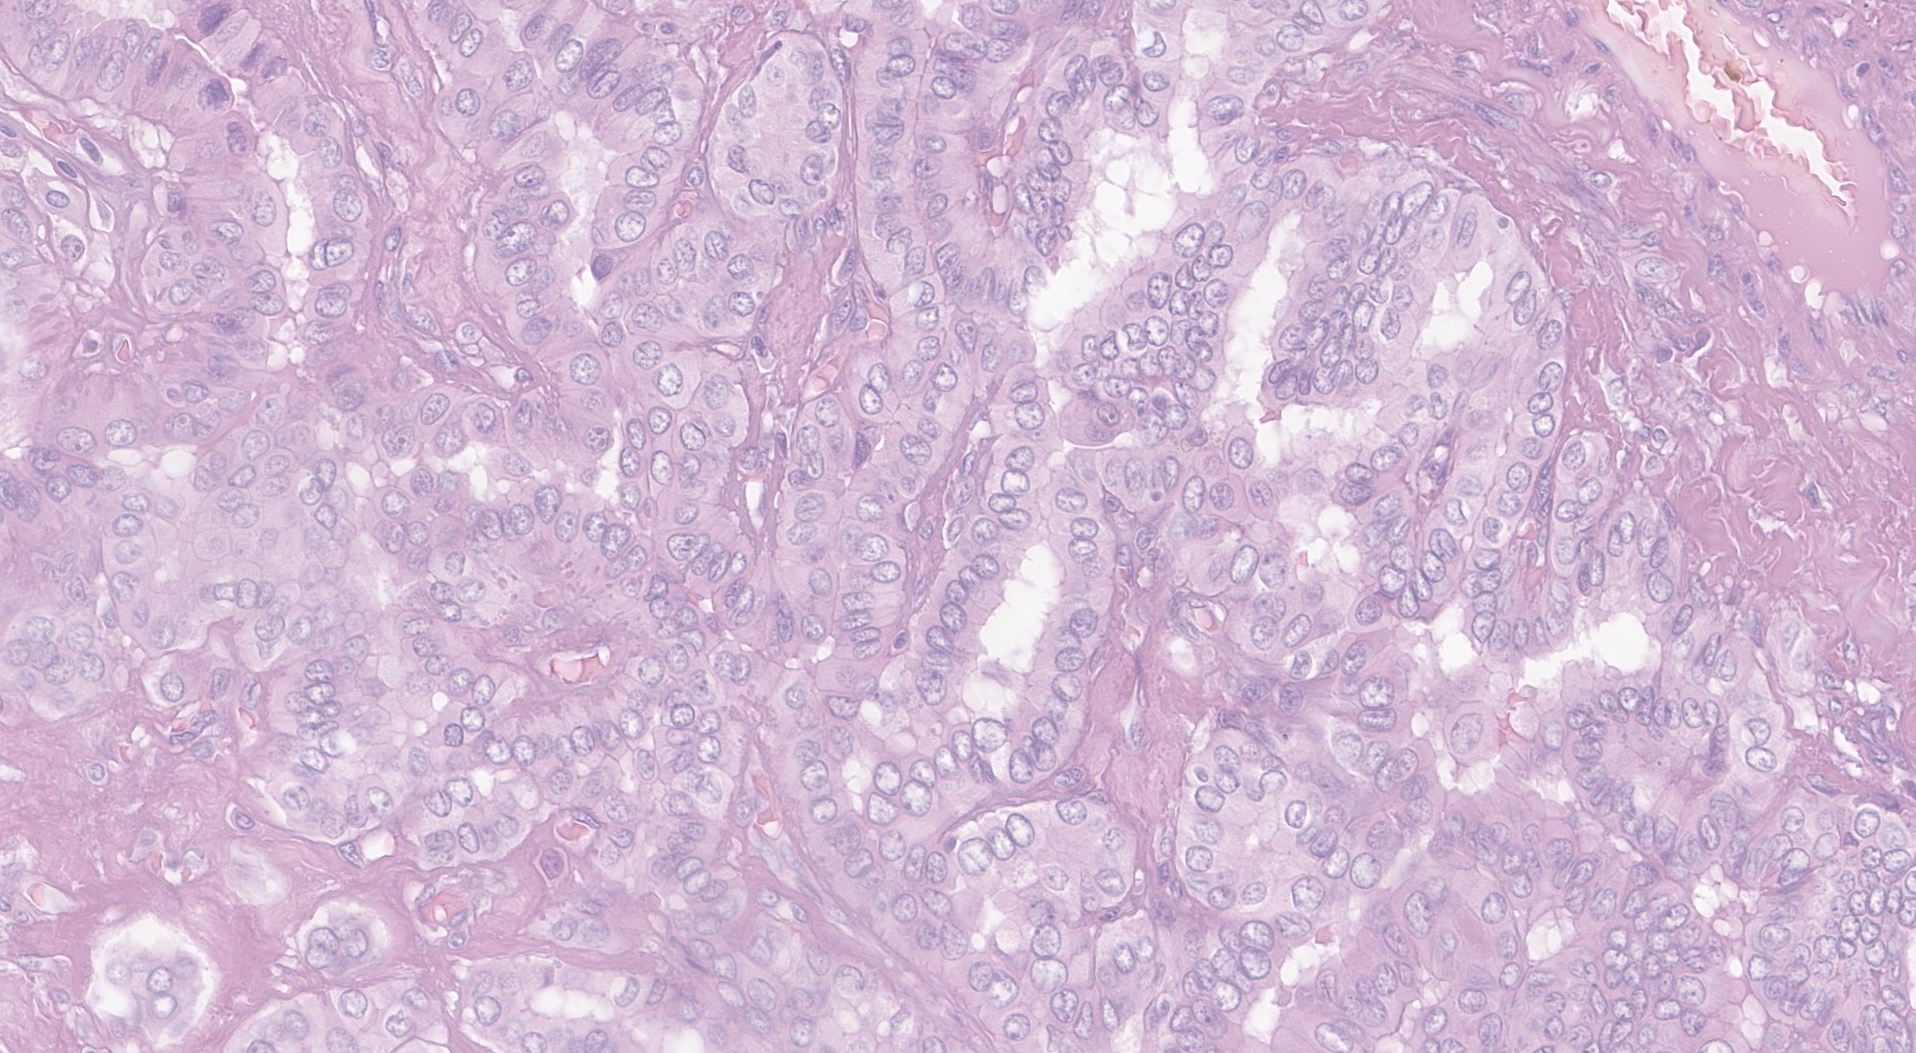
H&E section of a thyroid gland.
The findings are consistent with papillary carcinoma of the thyroid.